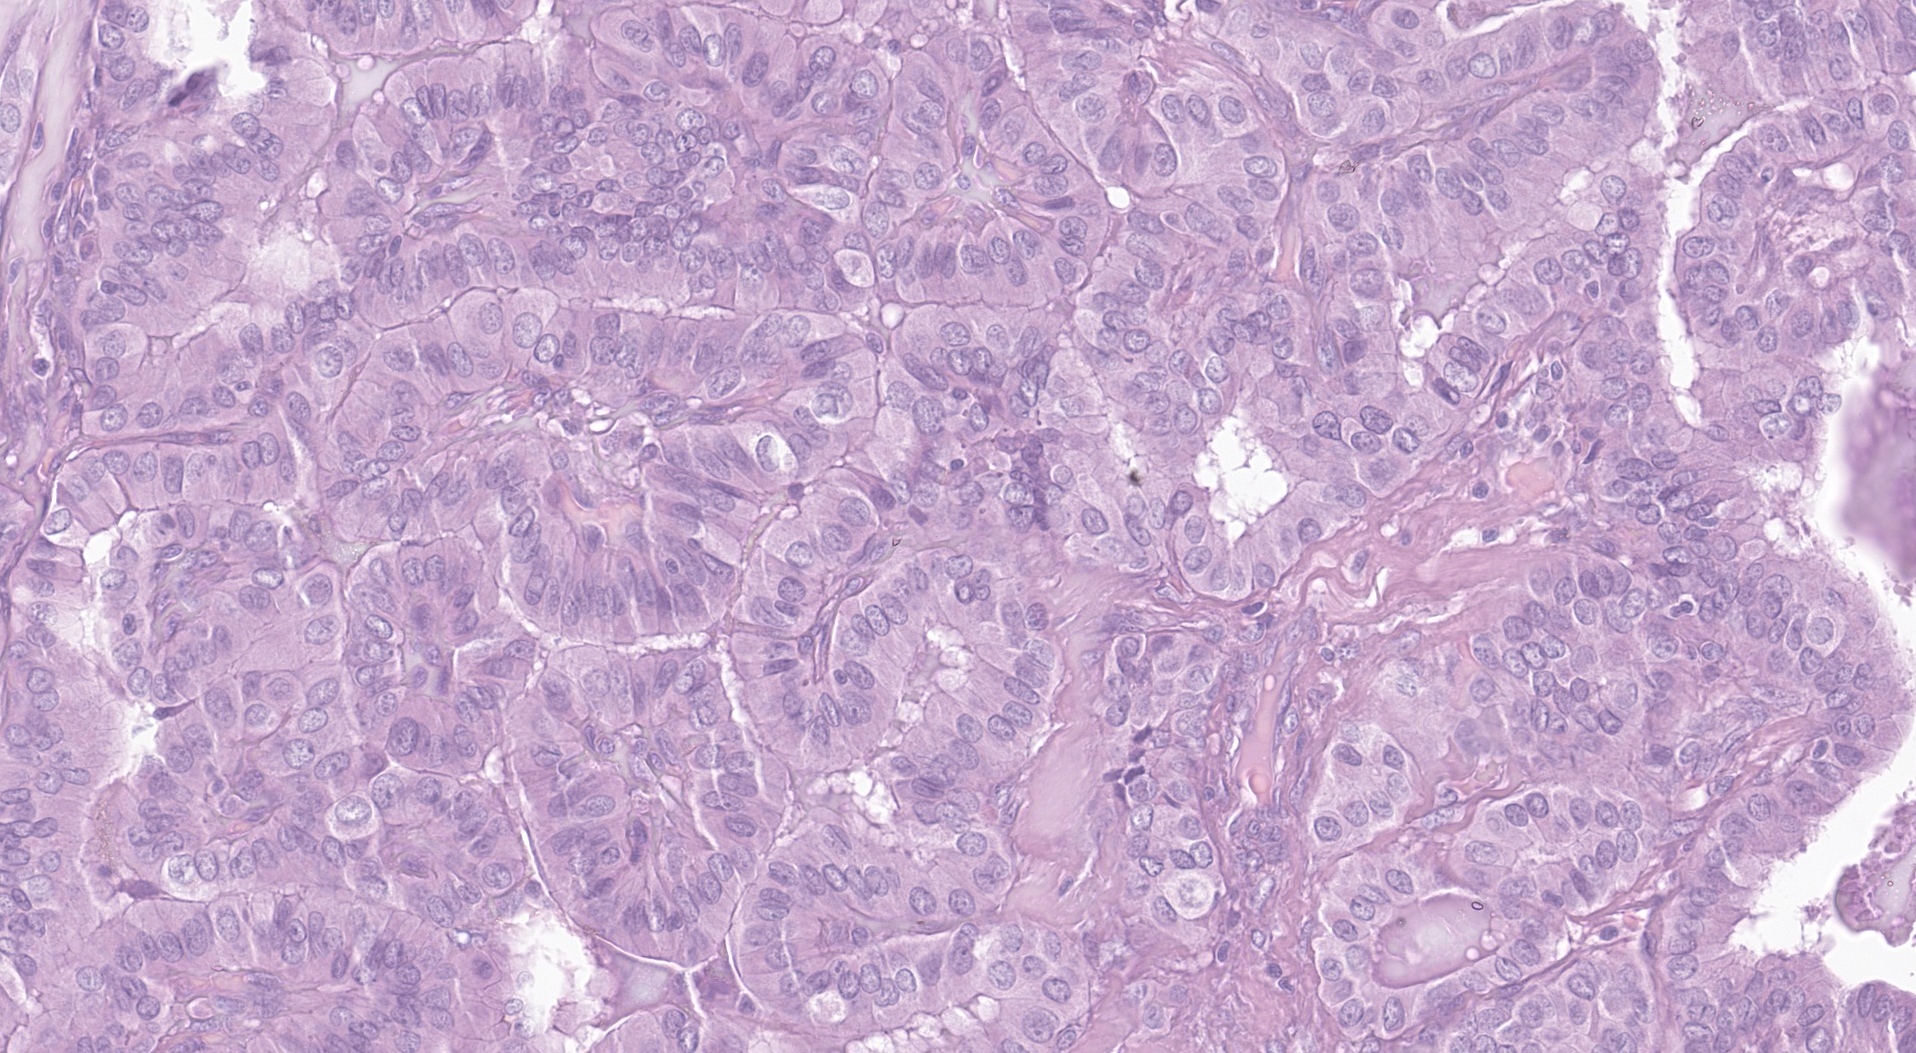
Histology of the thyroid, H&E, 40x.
Microscopy: consistent with papillary carcinoma.